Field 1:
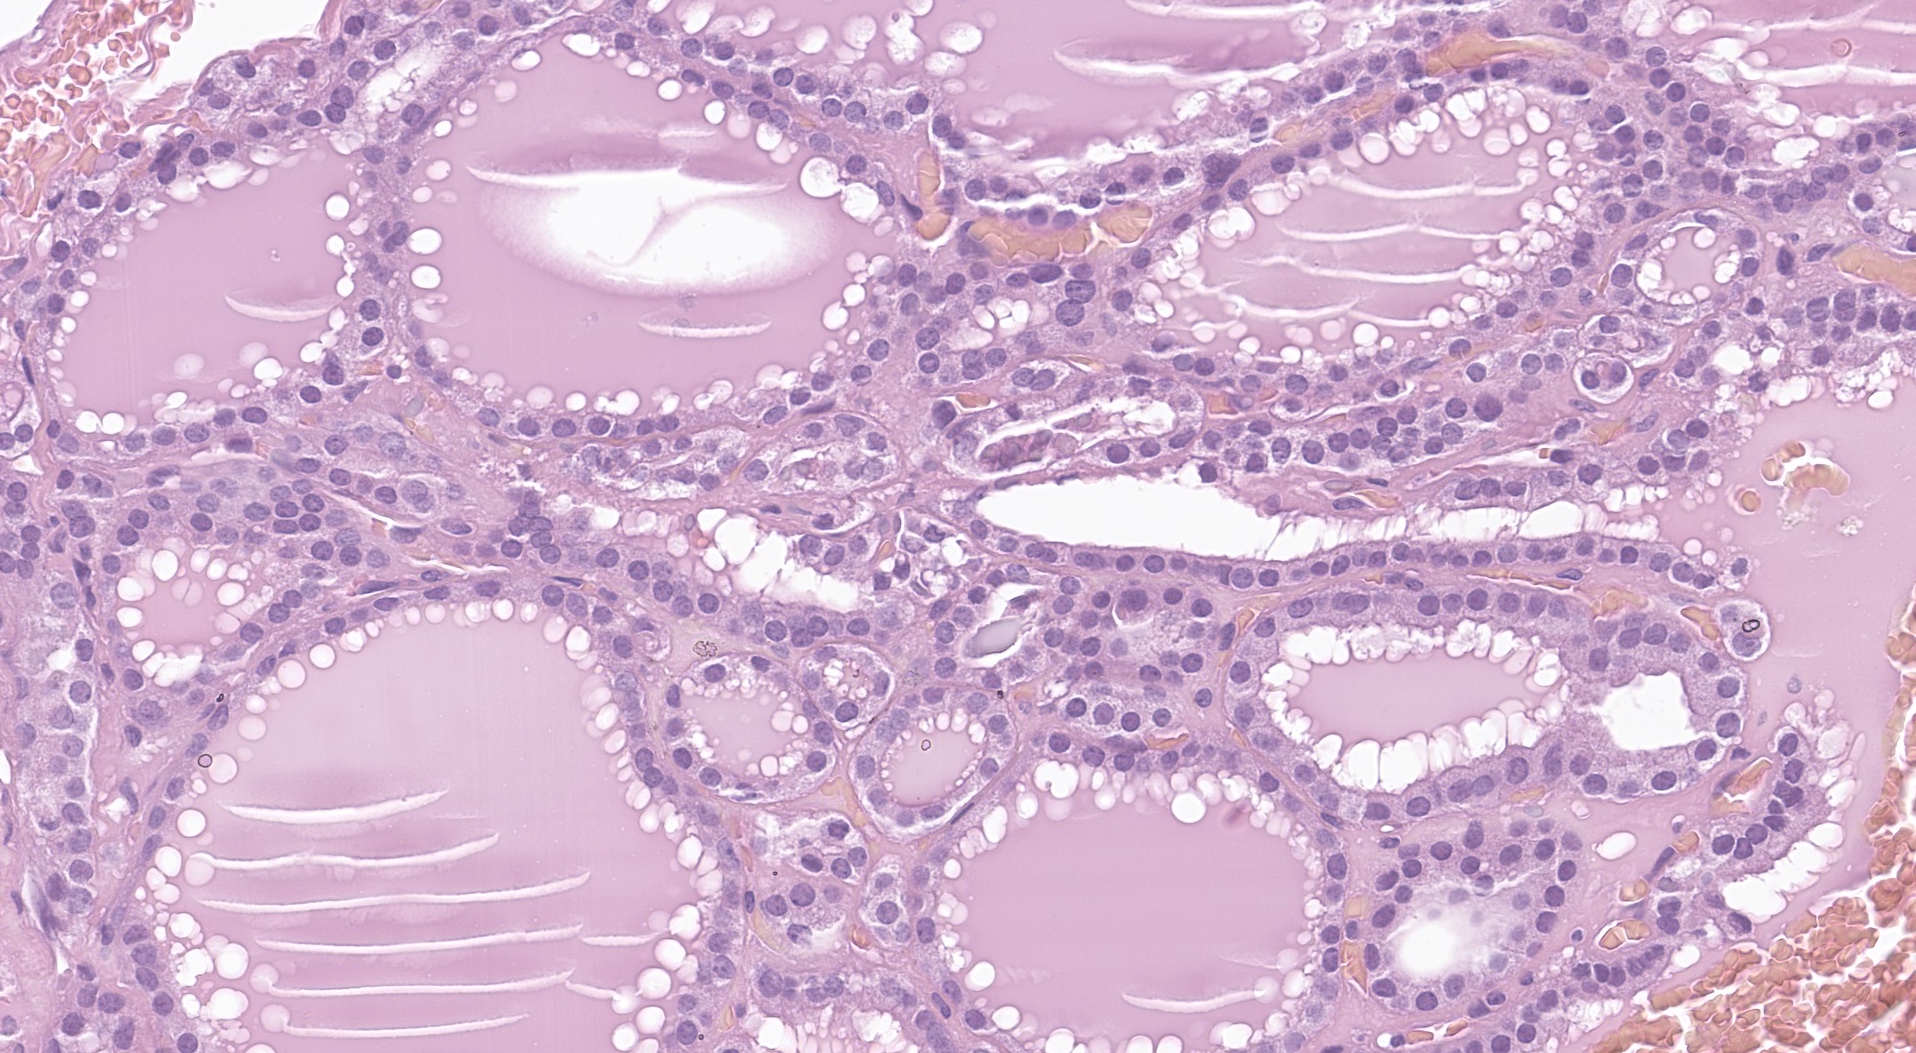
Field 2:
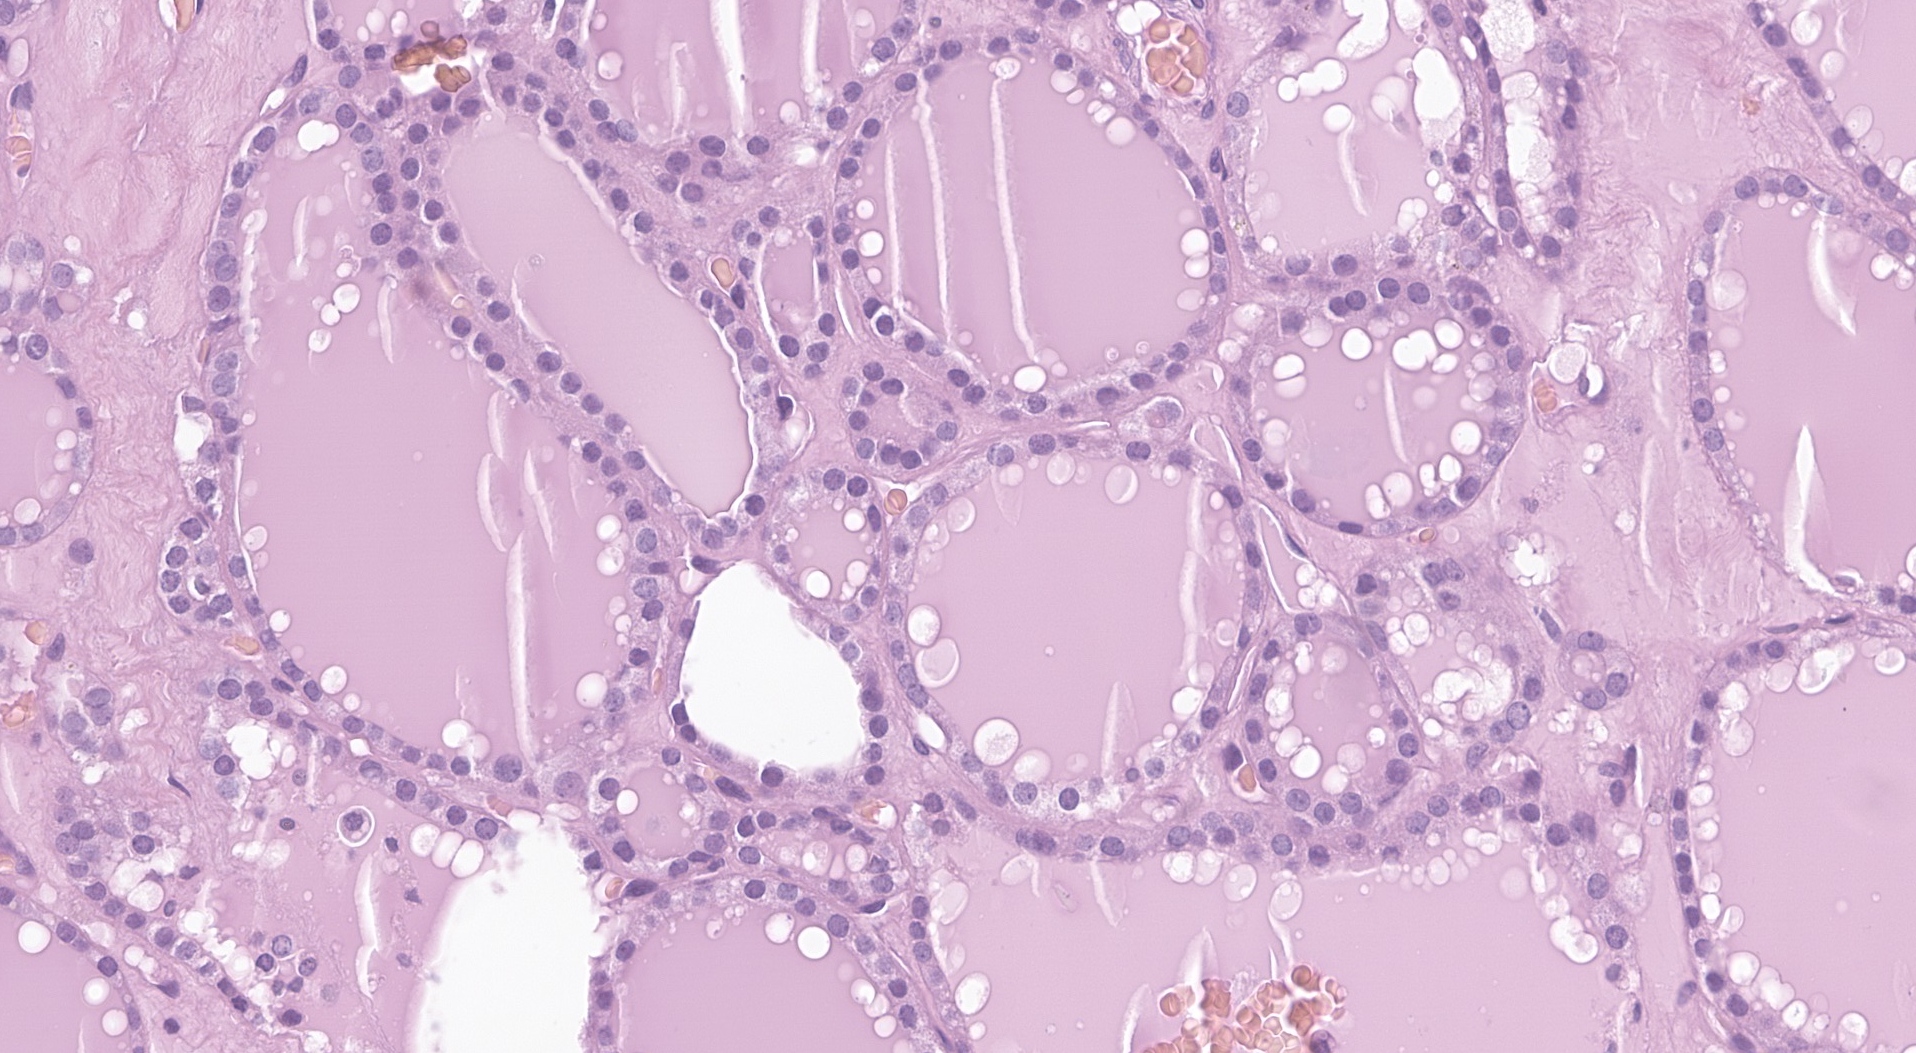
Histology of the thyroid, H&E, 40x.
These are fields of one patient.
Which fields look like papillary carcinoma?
None of them.